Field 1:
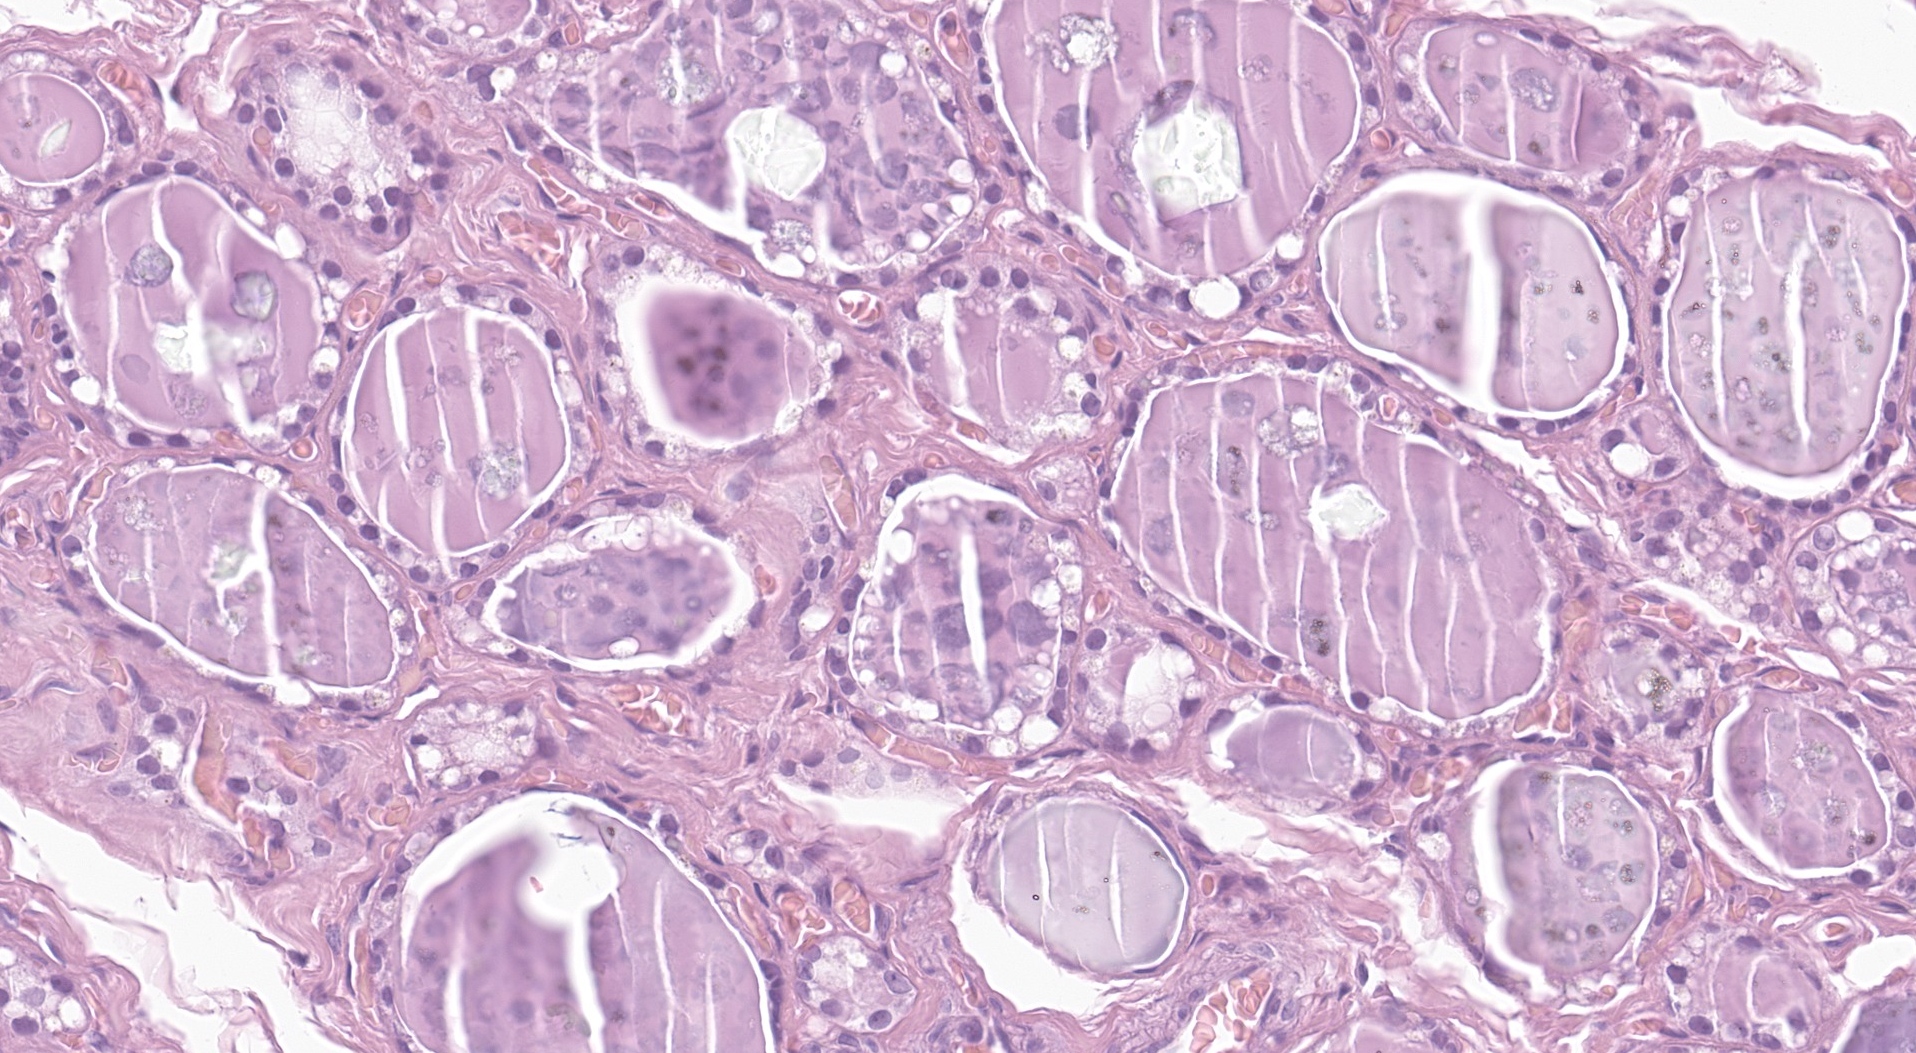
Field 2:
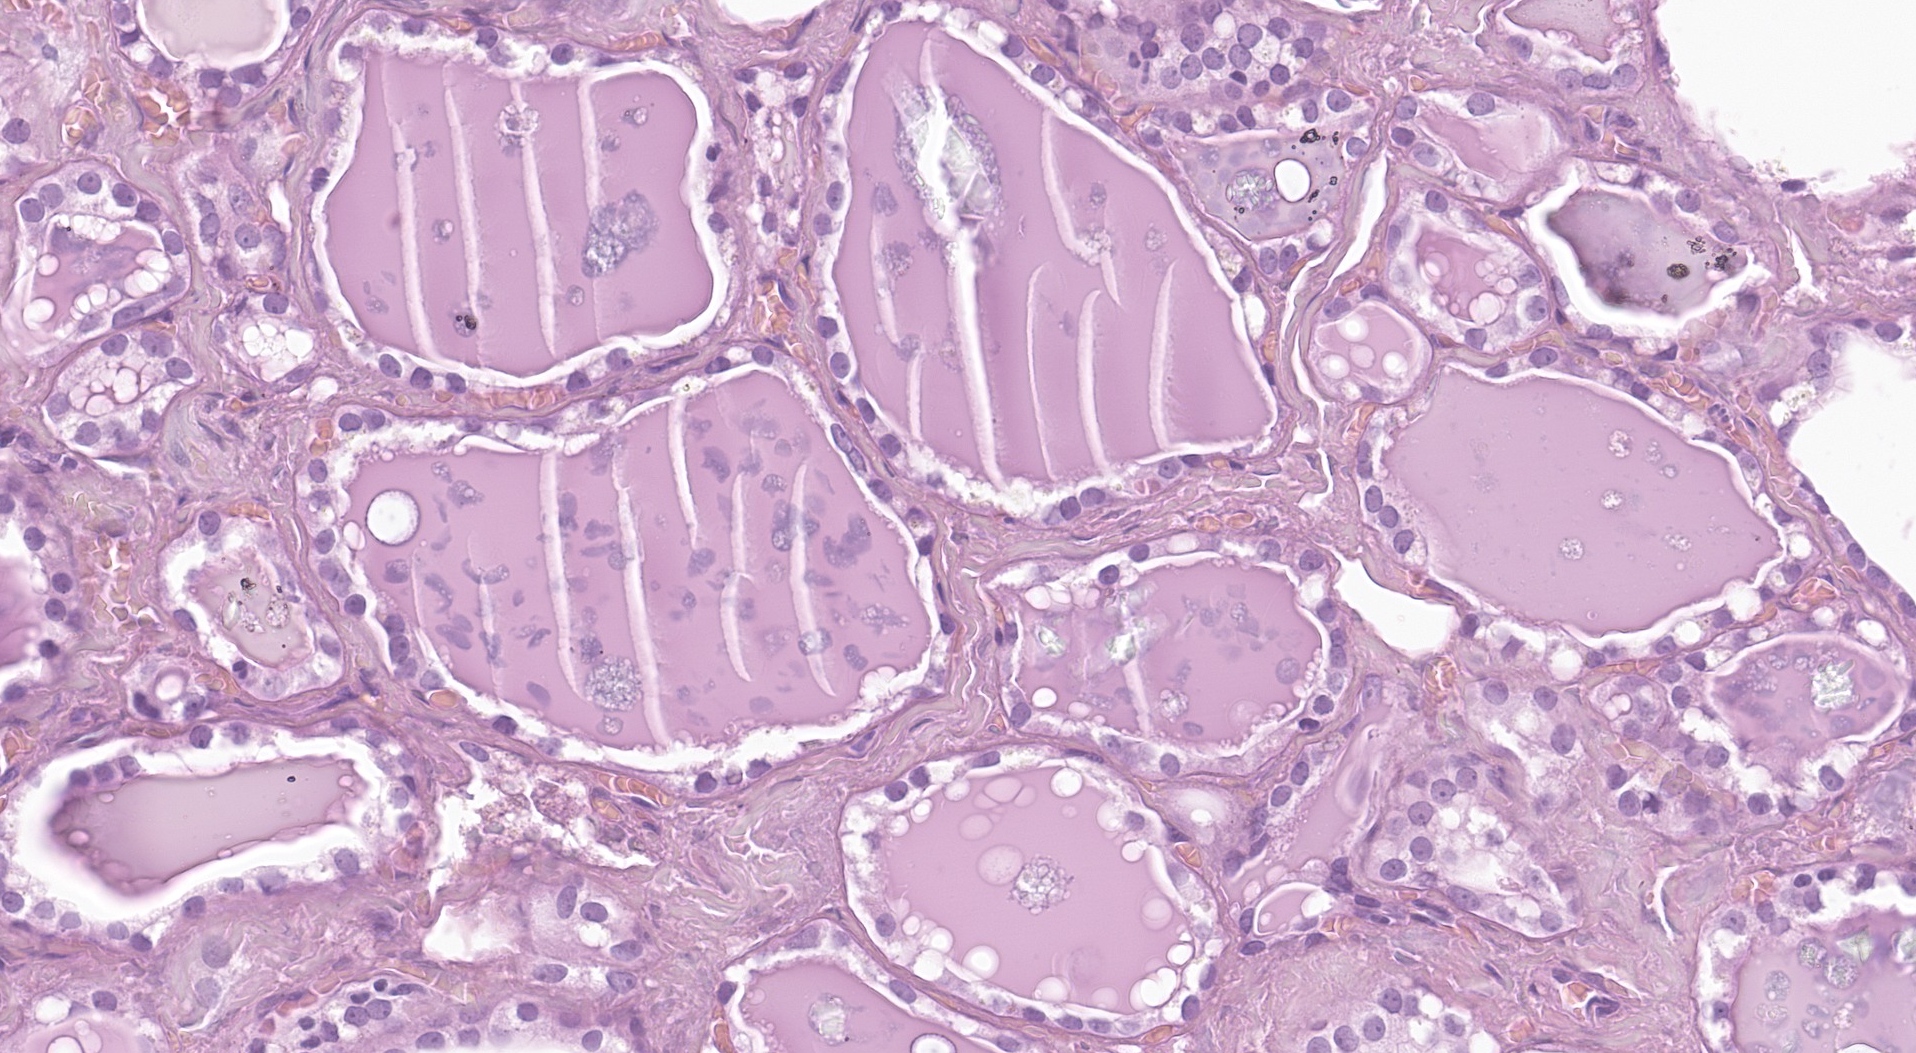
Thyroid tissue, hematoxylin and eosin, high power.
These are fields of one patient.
There are no features of papillary thyroid carcinoma.